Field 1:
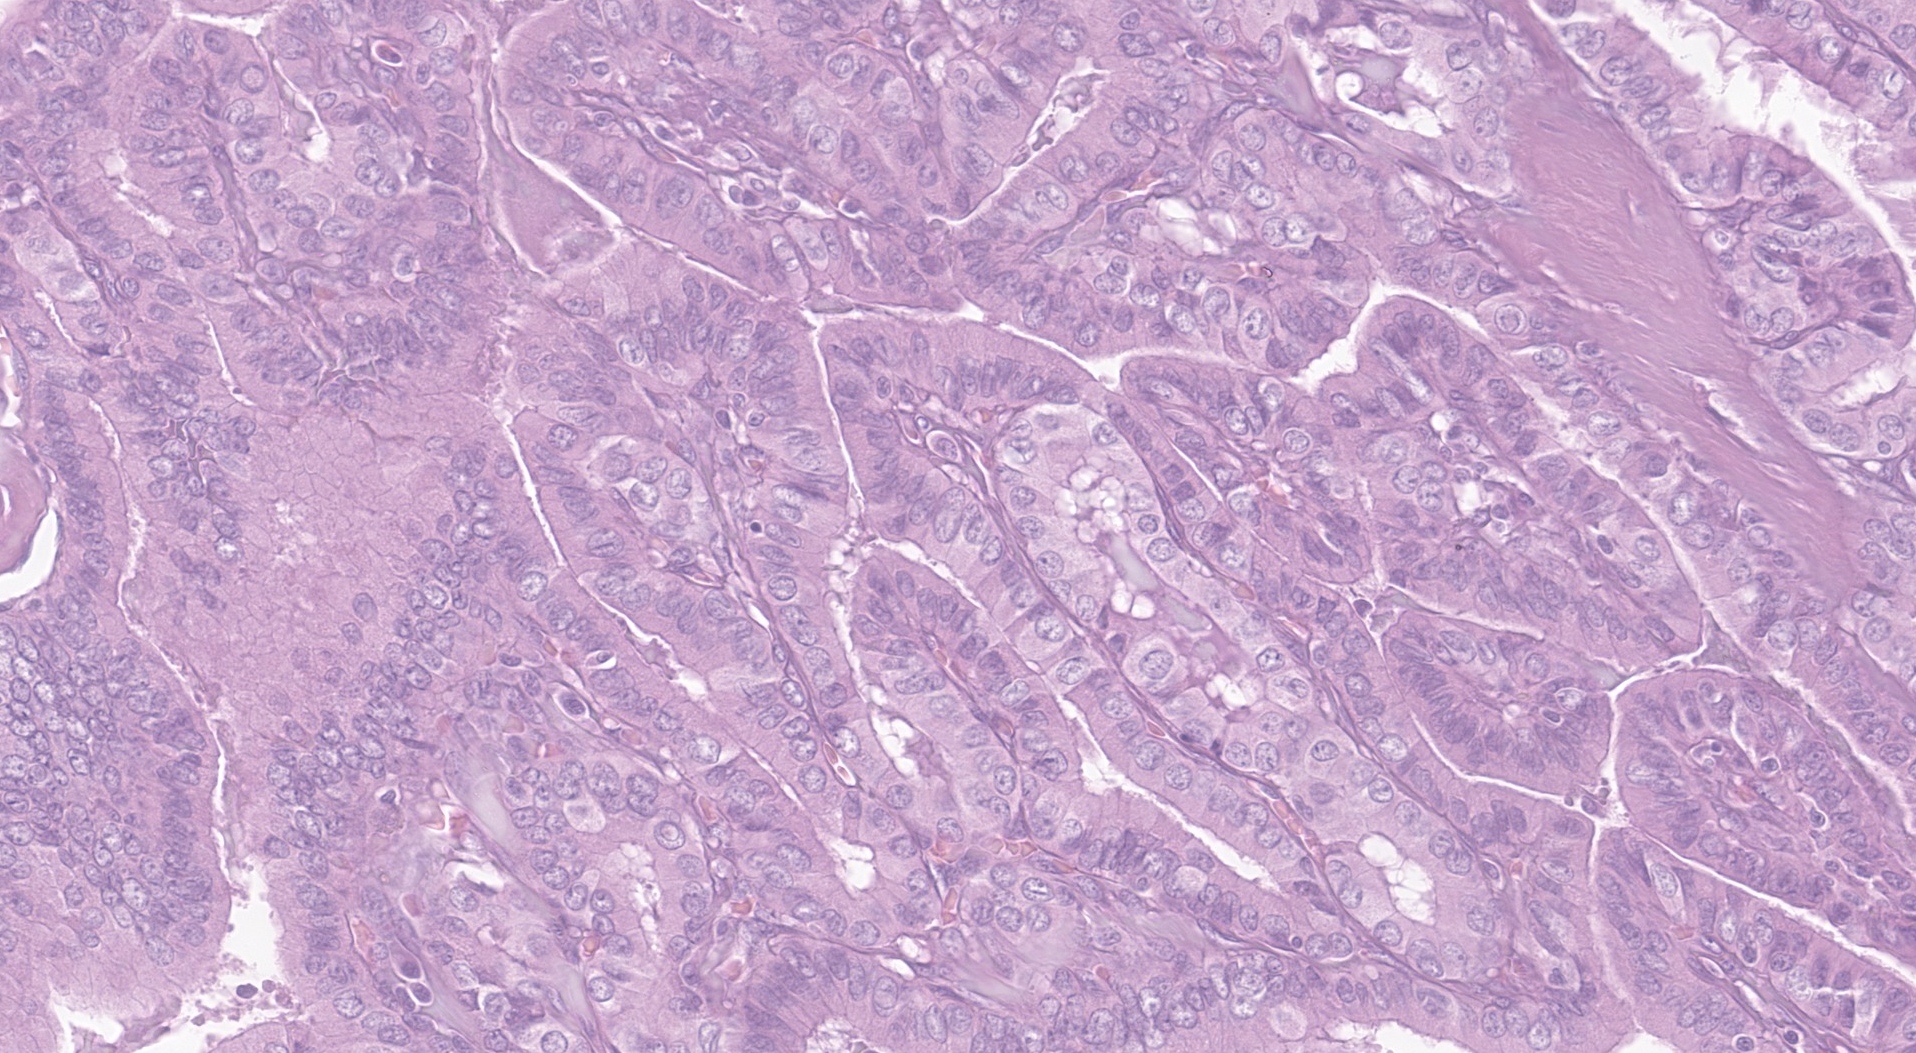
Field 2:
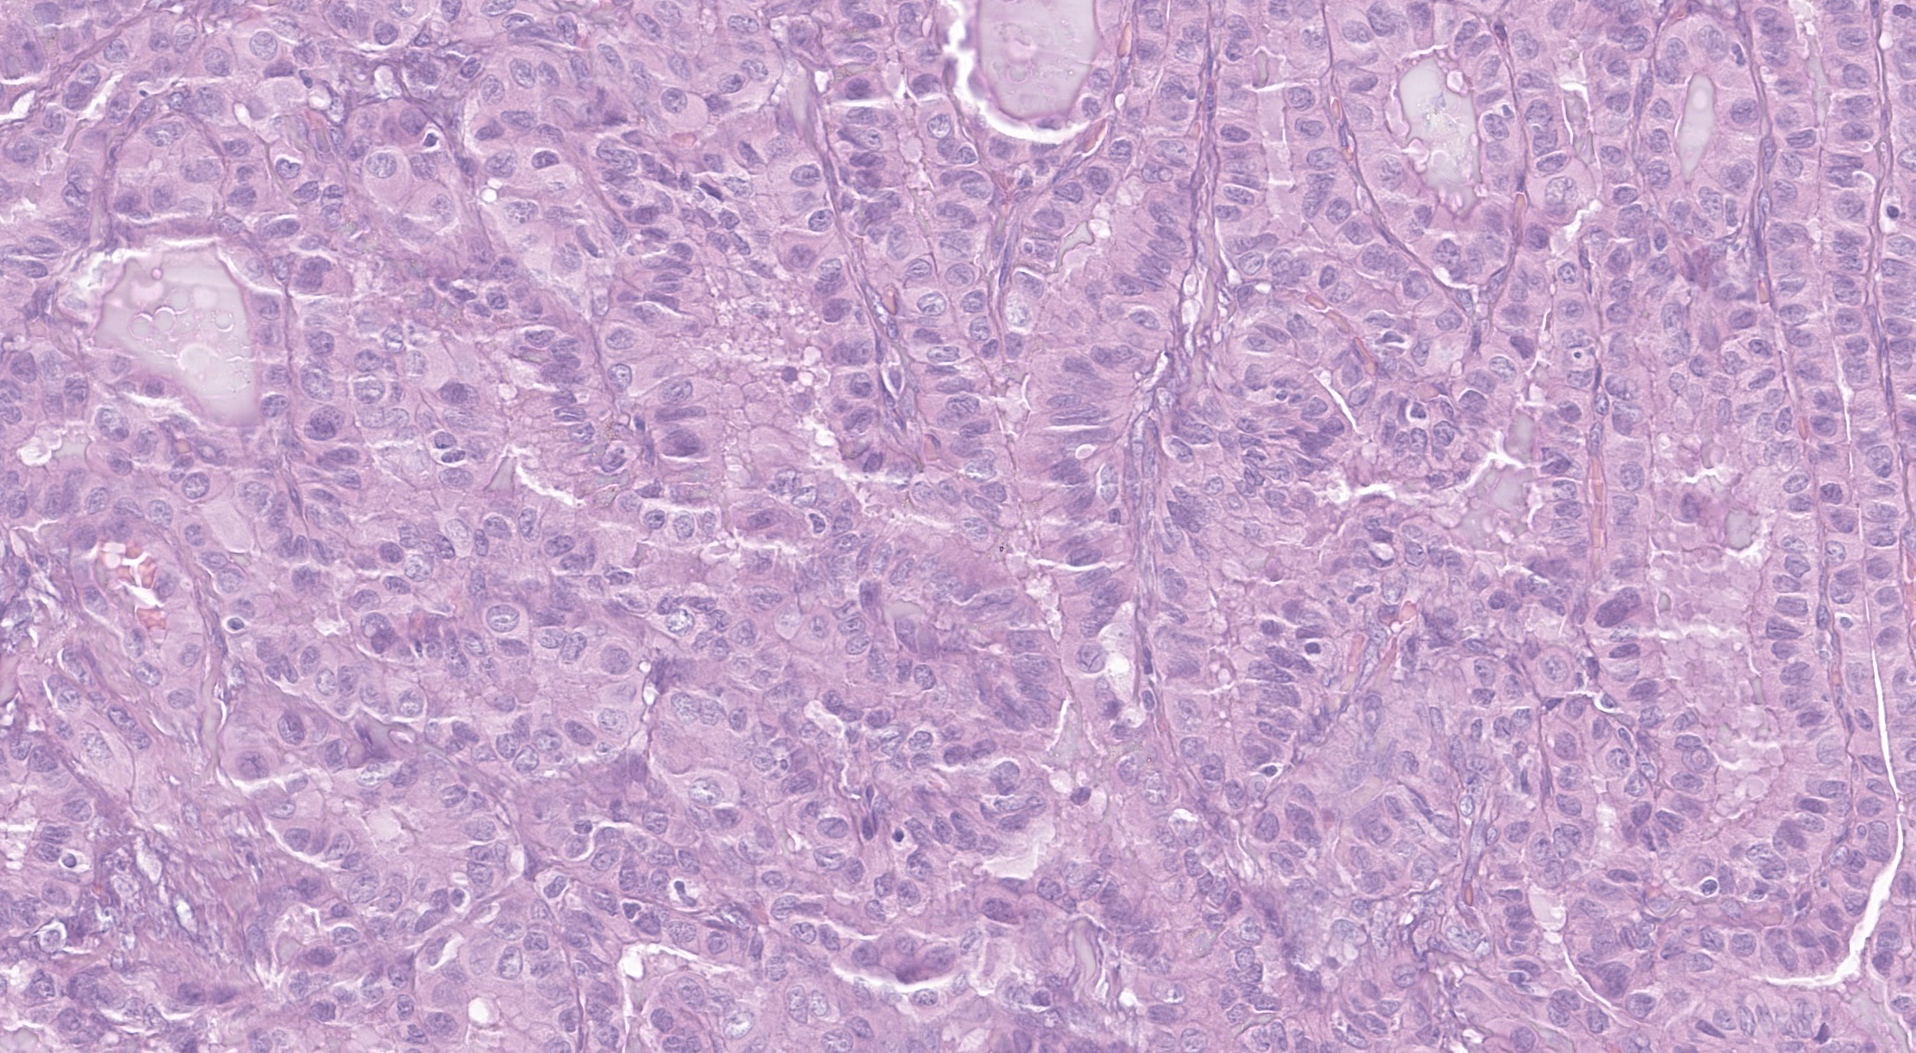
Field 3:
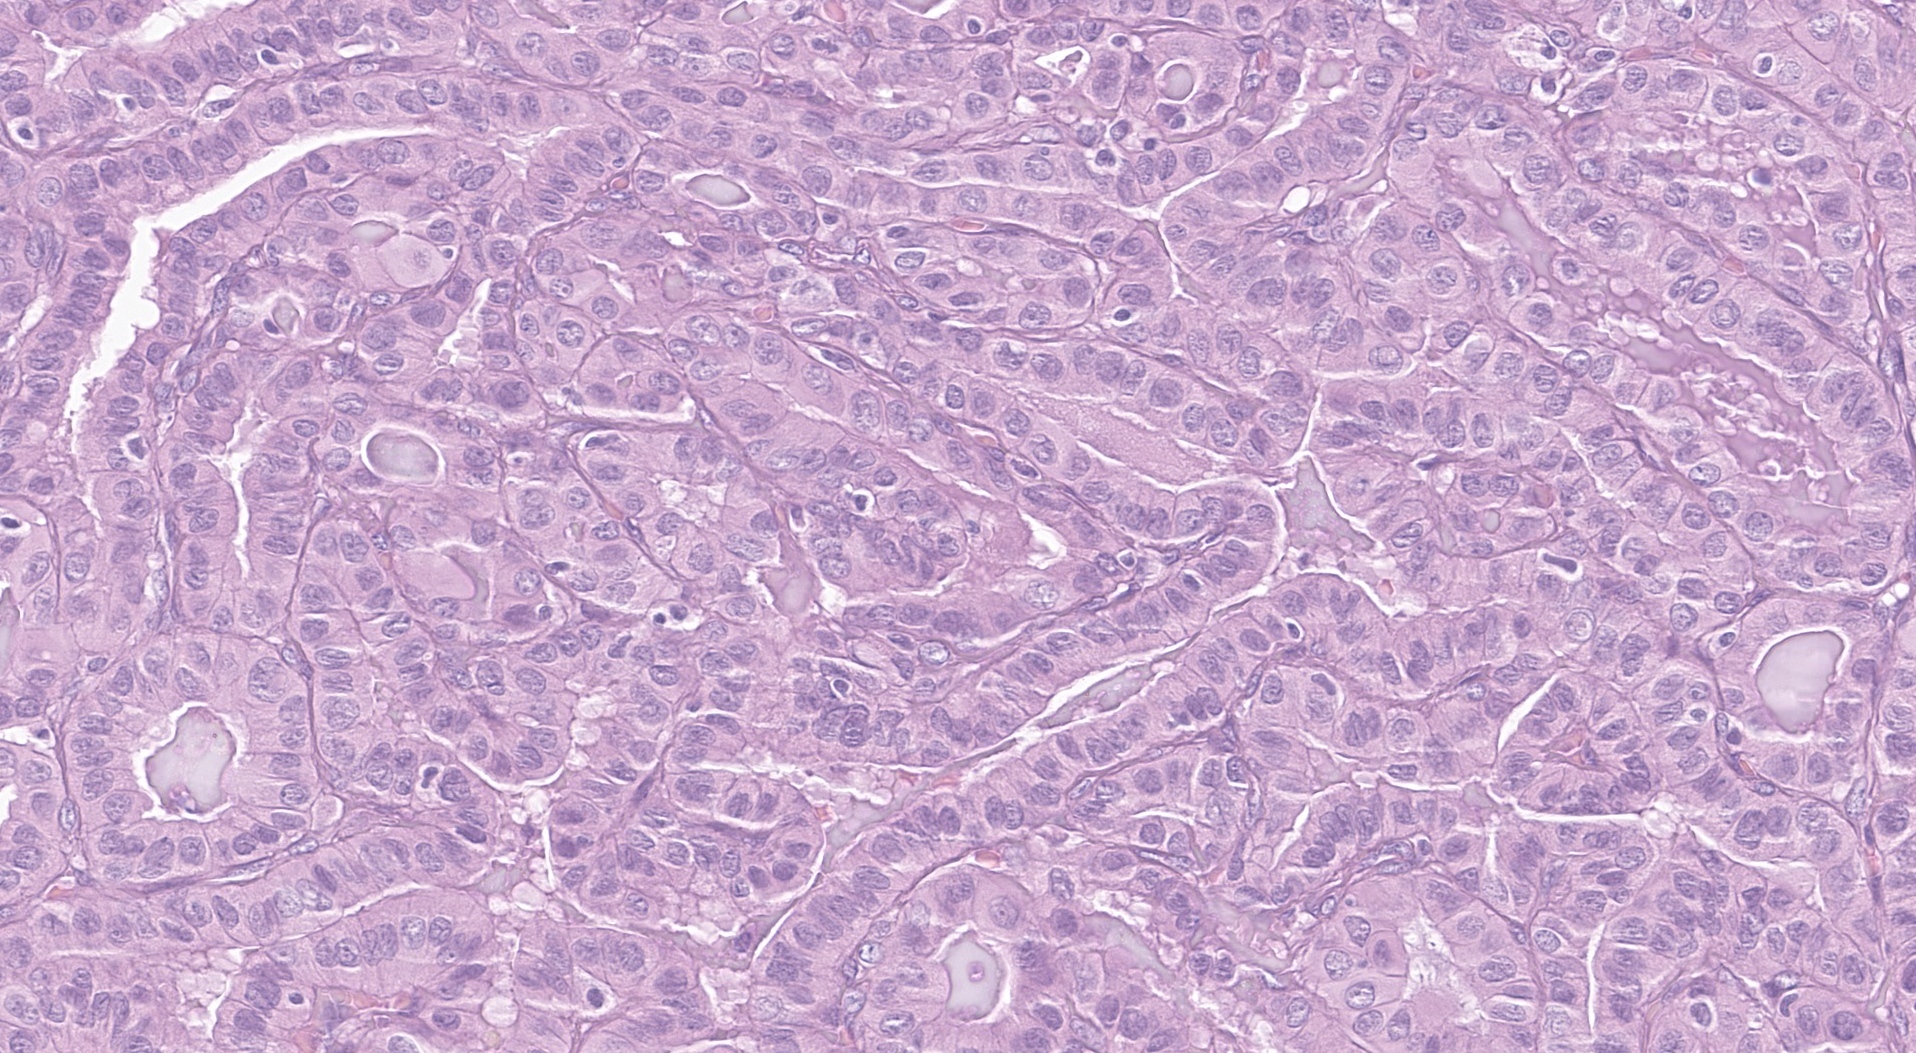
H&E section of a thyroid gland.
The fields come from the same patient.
Field 1: features of papillary thyroid carcinoma (PTC).
Field 2: features of papillary thyroid carcinoma (PTC).
Field 3: features of papillary thyroid carcinoma (PTC).